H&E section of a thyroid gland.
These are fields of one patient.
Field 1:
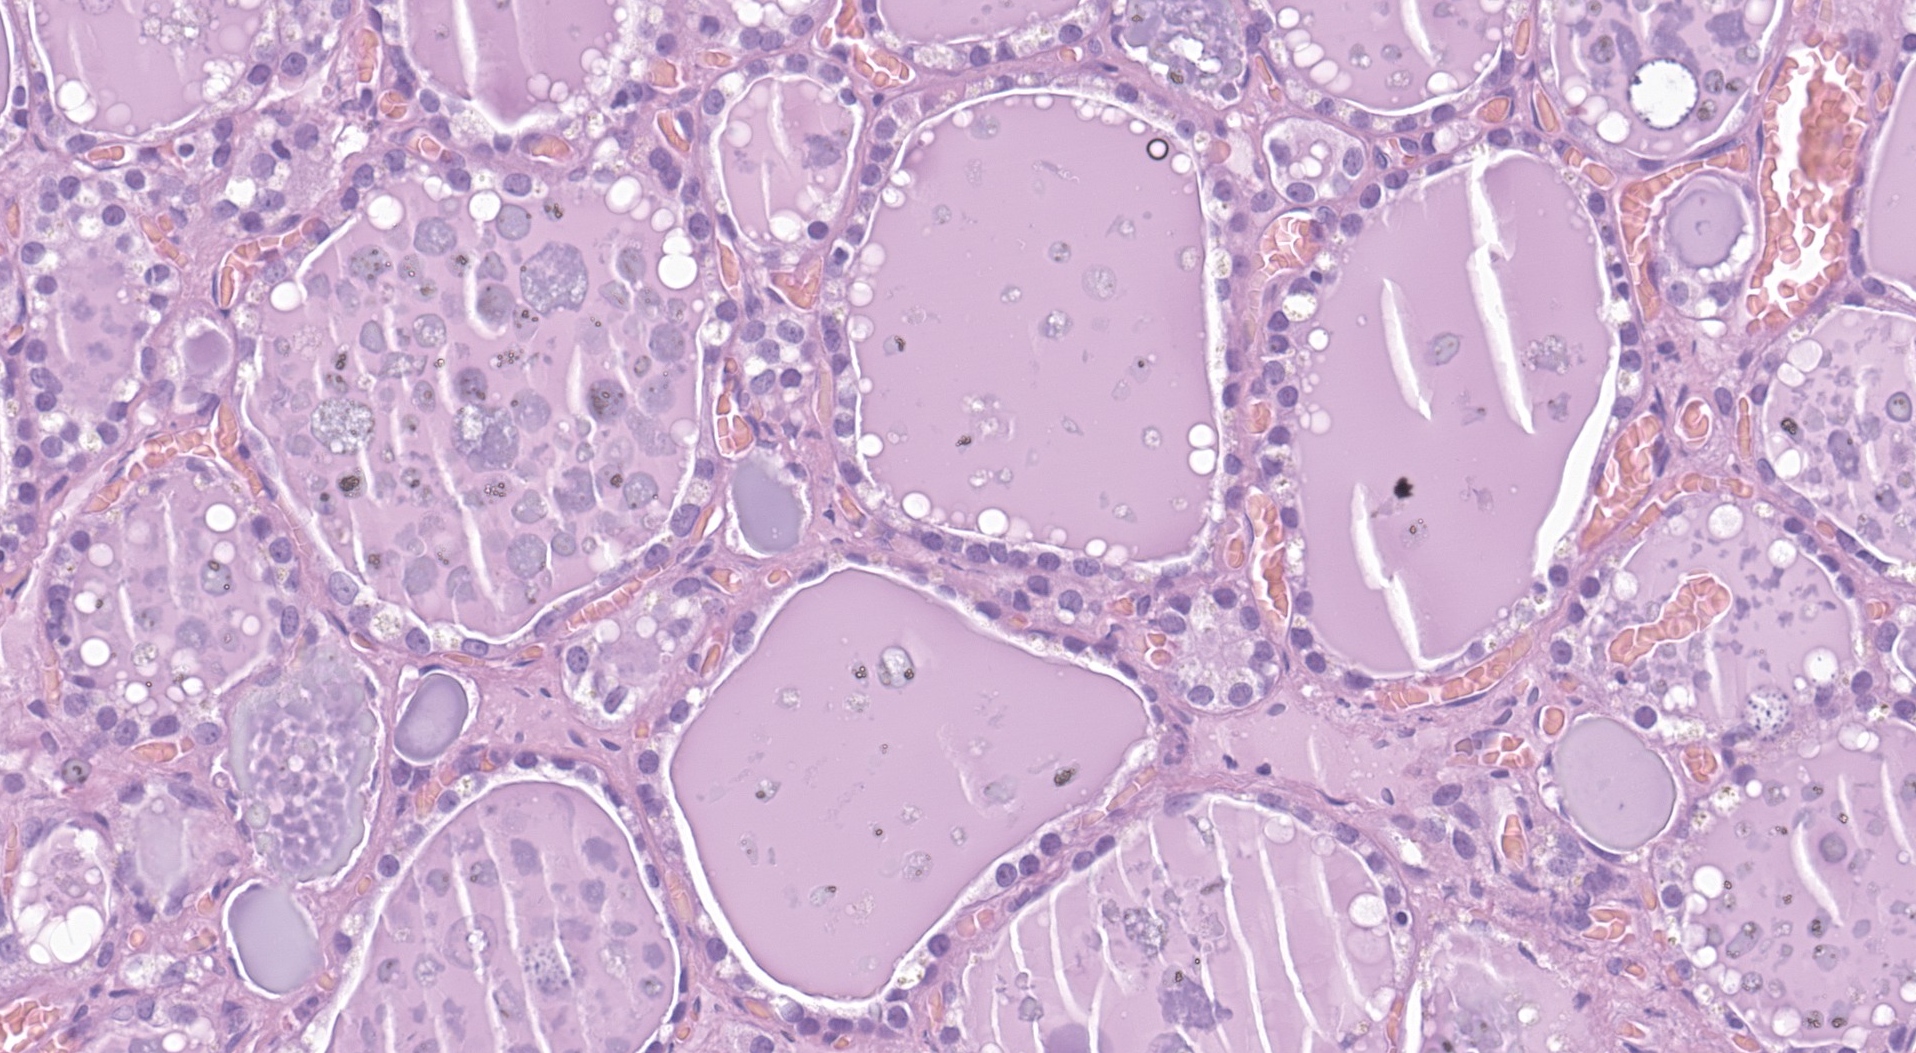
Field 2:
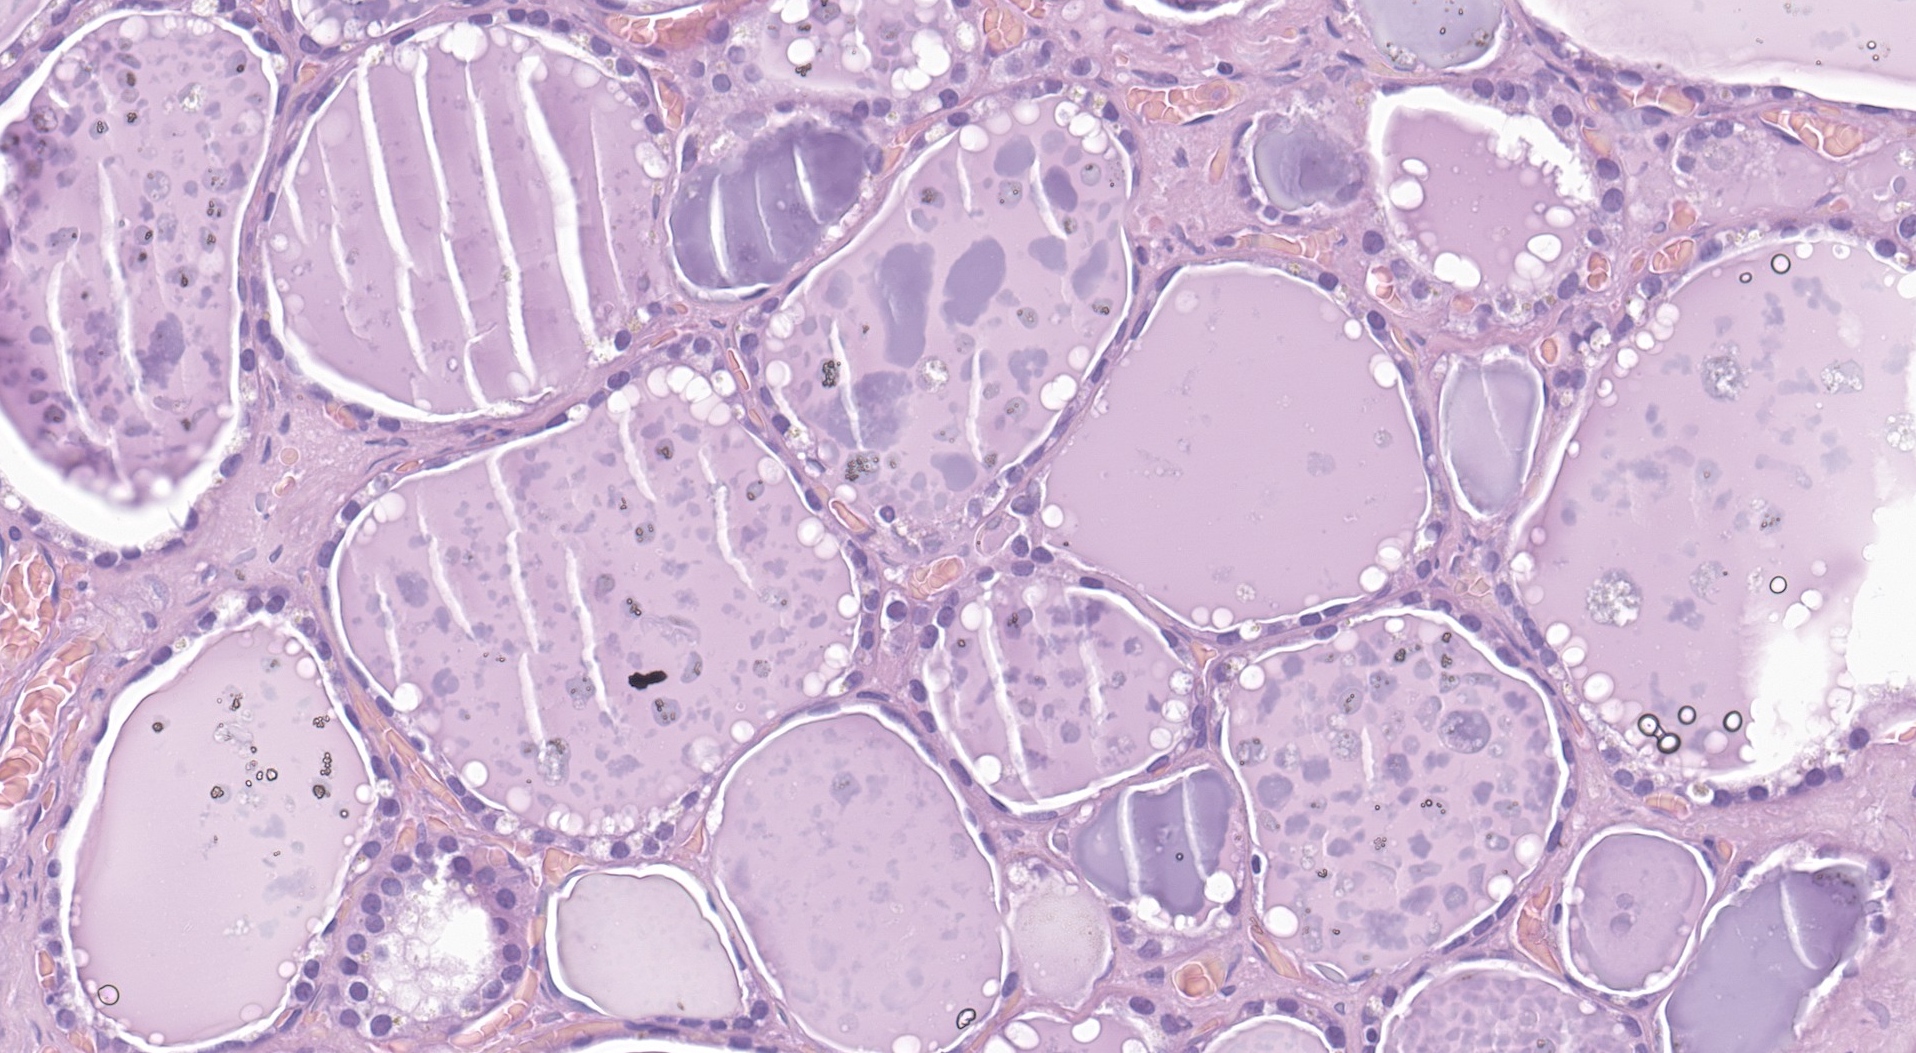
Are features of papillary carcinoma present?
No. Features of papillary thyroid carcinoma are not seen.